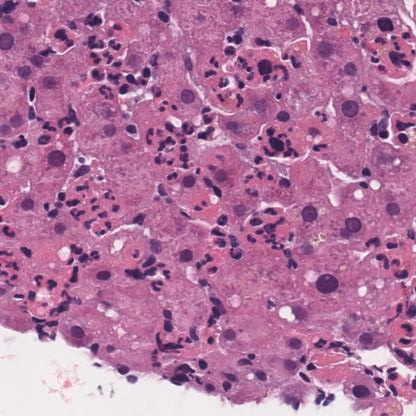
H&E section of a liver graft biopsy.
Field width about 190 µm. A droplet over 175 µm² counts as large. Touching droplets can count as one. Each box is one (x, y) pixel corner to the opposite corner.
Fat droplets take up about 1.1% of the tissue in this field, only small droplets, about 35 in all.